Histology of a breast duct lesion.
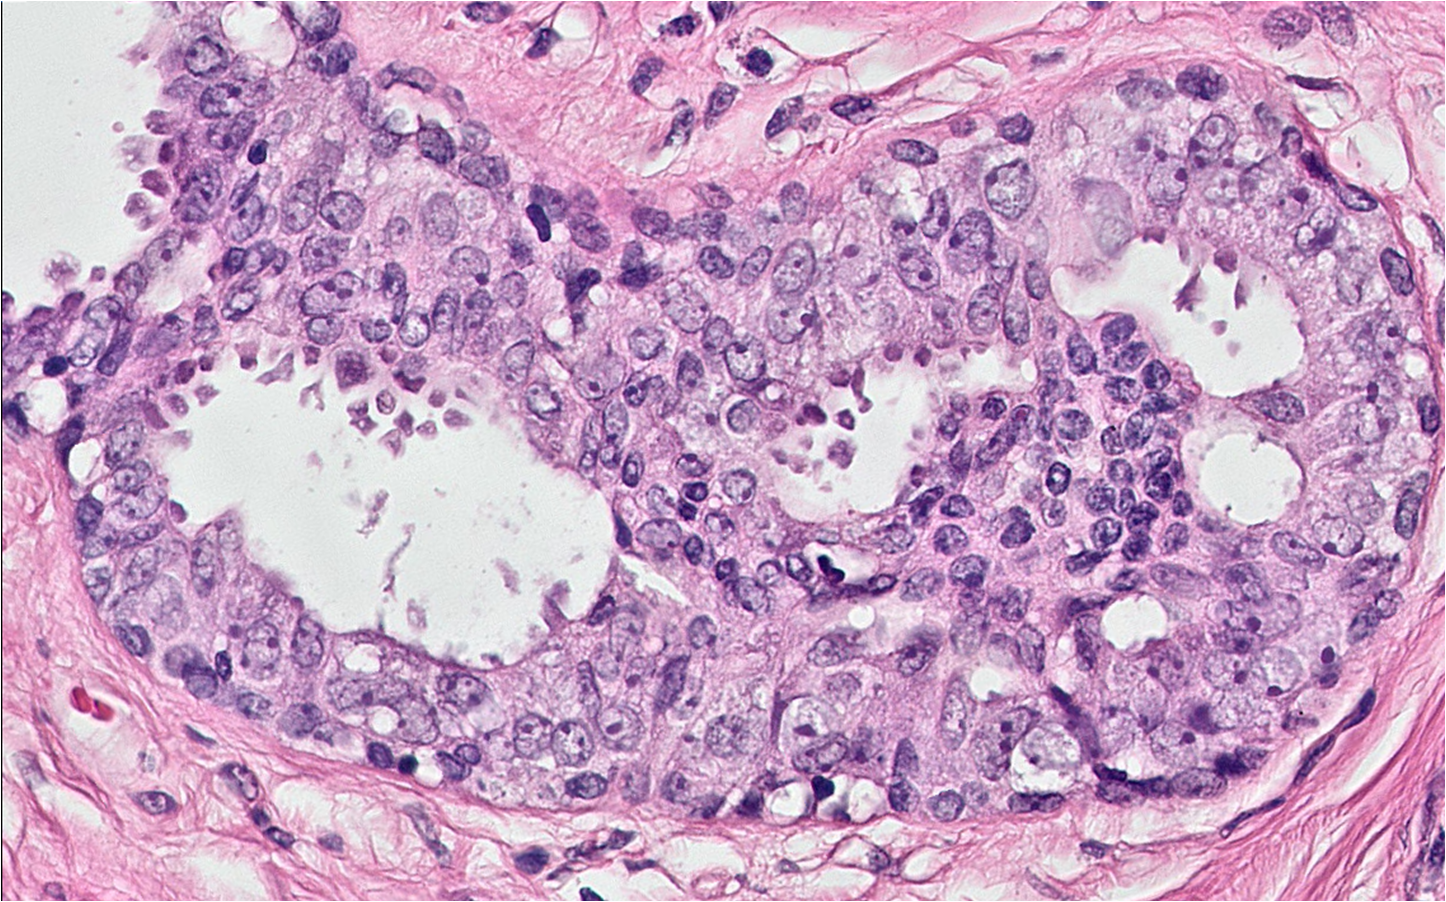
Intraductal lesion: usual ductal hyperplasia (UDH).